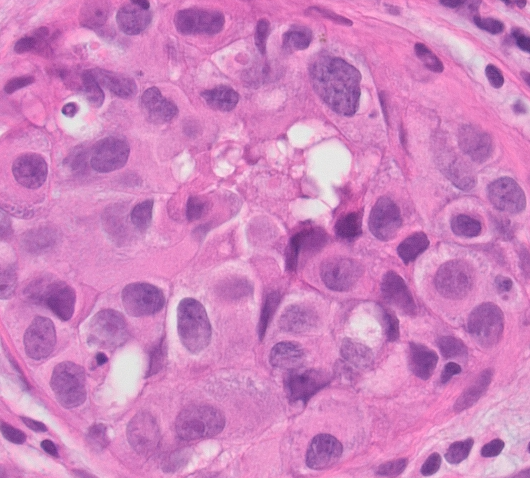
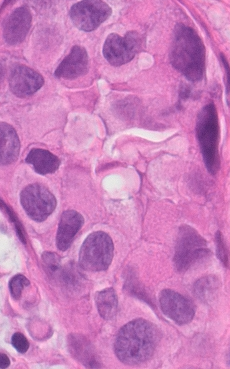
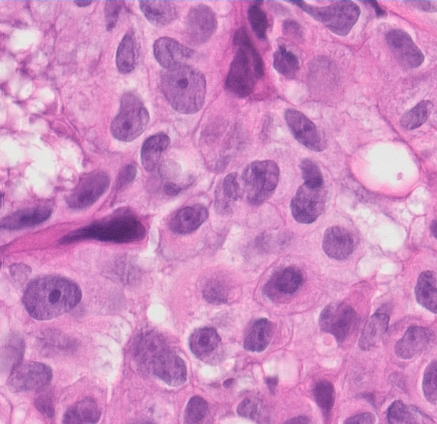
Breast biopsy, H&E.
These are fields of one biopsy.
The proliferation inside the ducts is ductal carcinoma in situ (DCIS), high grade.